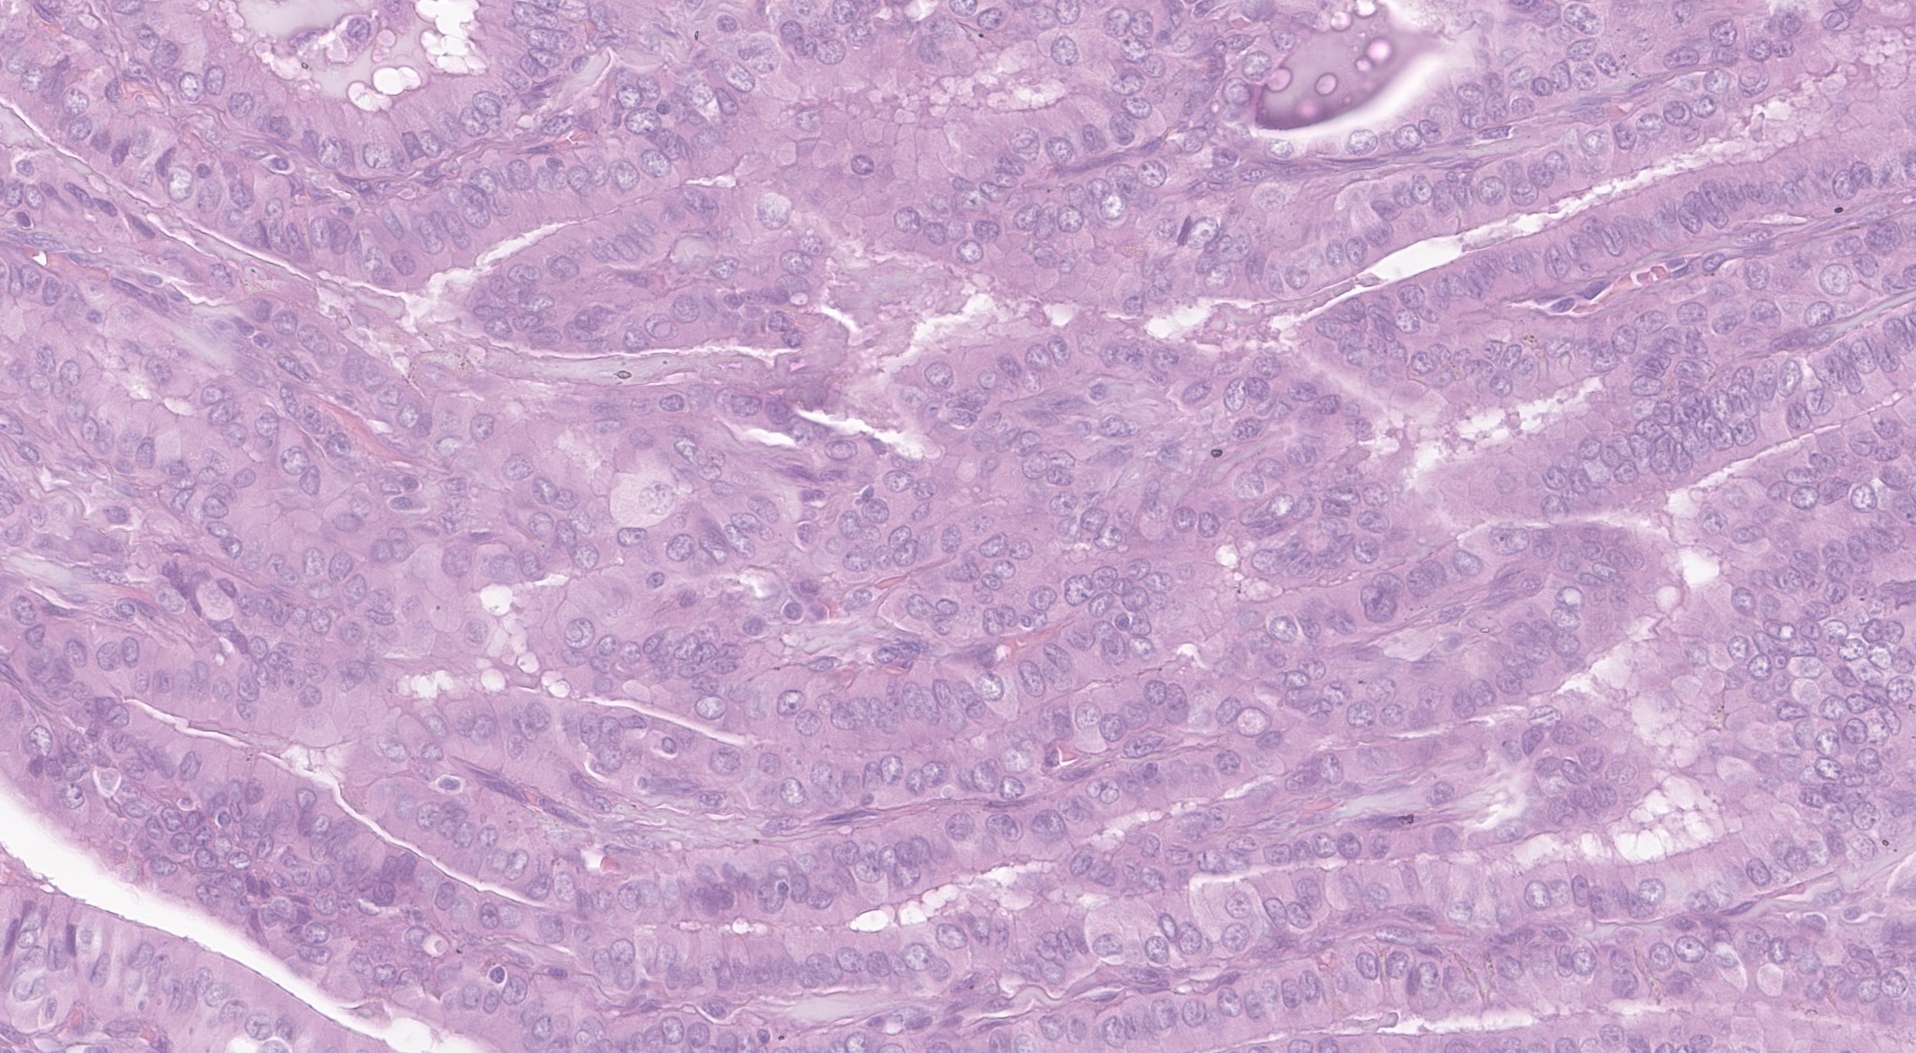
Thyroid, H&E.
Findings: consistent with papillary carcinoma.